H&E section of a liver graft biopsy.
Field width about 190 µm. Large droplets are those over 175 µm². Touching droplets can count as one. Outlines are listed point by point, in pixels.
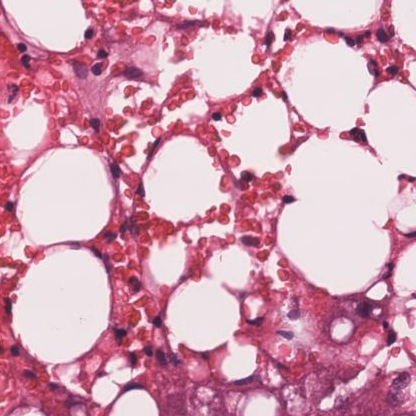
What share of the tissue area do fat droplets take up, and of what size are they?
About 43%.
Mostly large droplets by area: about 15 large fat droplets (about 39% of the tissue) and about 20 small fat droplets.
The 6 largest droplets:
73,249 51,250 39,255 15,303 18,337 28,349 53,363 80,356 105,332 109,319 108,297 101,267 93,258
90,151 82,148 64,150 49,156 29,171 21,187 16,210 19,228 29,242 86,239 107,225 110,217 109,186 100,163
193,137 184,136 168,142 159,151 149,170 147,197 154,212 162,218 178,220 198,215 210,208 218,196 220,184 216,166 206,147
188,279 183,281 168,298 171,329 176,338 187,346 209,350 221,345 231,337 238,322 238,307 229,296 219,289 198,280
275,98 267,97 254,102 228,131 226,142 229,157 235,166 245,173 263,172 265,175 271,173 279,162 281,148 289,138 282,107
327,39 302,48 287,66 286,82 293,110 309,126 338,131 354,125 365,109 367,129 385,162 345,137 313,134 298,149 295,163 298,194 283,210 280,238 286,255 305,277 339,295 357,291 387,259 389,245 382,232 388,207 400,196 400,187 386,165 415,175 415,88 405,81 387,80 370,95 373,74 365,55 348,42